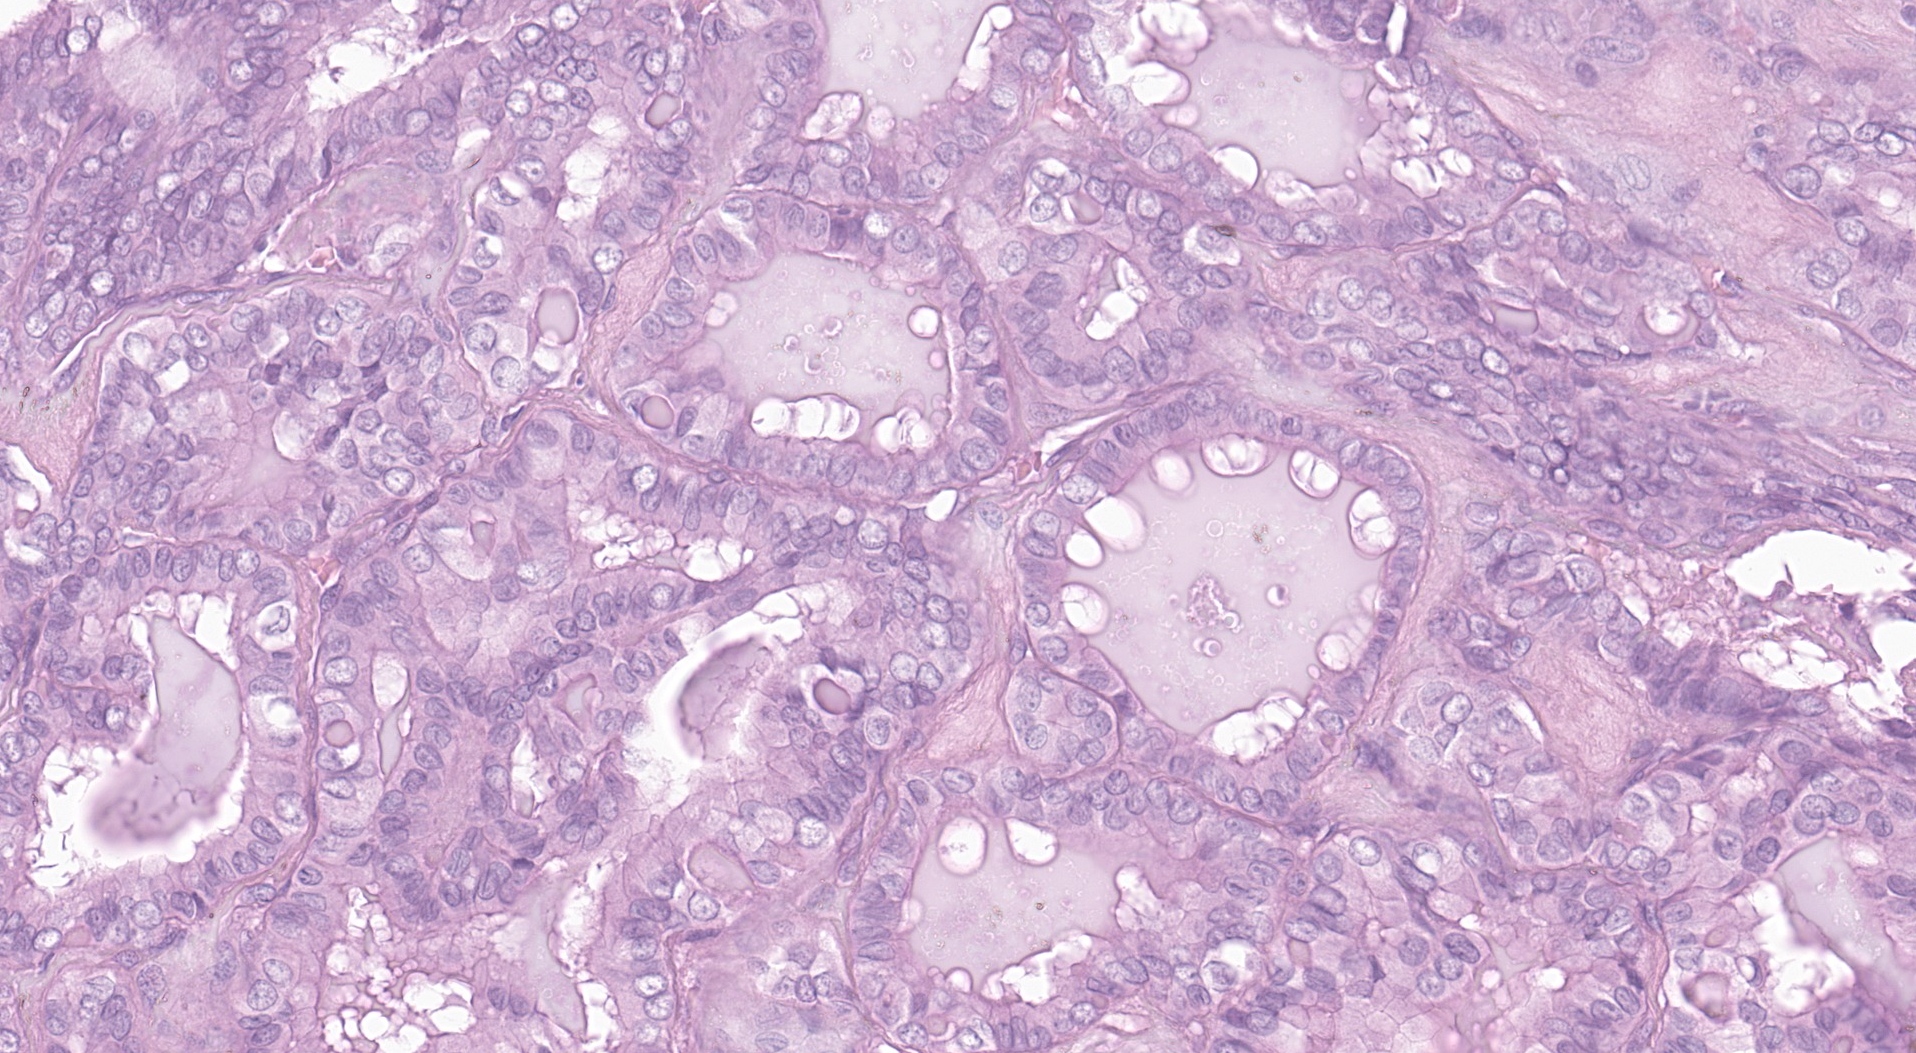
Thyroid, H&E.
The appearance is that of papillary thyroid carcinoma.